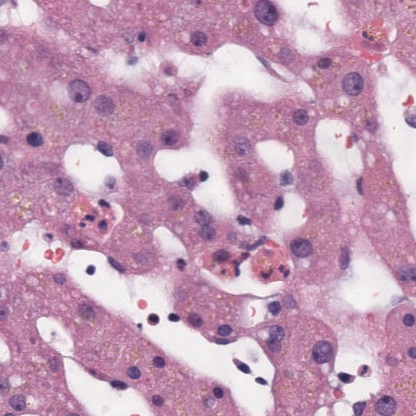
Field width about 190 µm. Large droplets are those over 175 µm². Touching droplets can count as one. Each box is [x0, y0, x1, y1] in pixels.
H&E section of a liver graft biopsy.
Steatosis: about 1% of the tissue area
Pattern: only small droplets
Droplets: about 25 small droplets